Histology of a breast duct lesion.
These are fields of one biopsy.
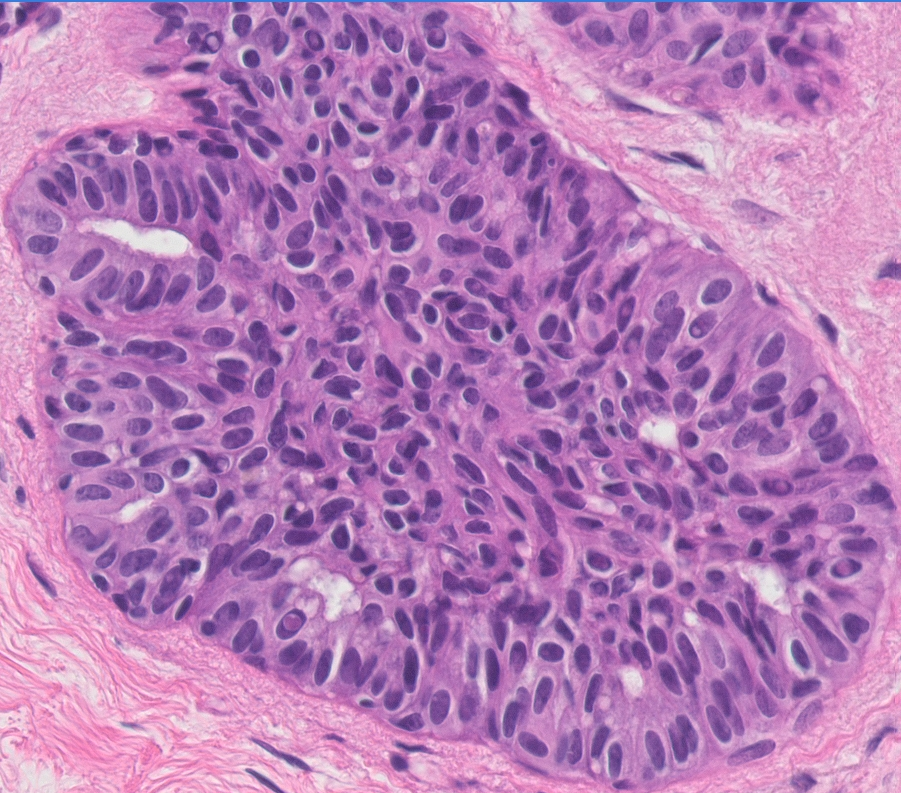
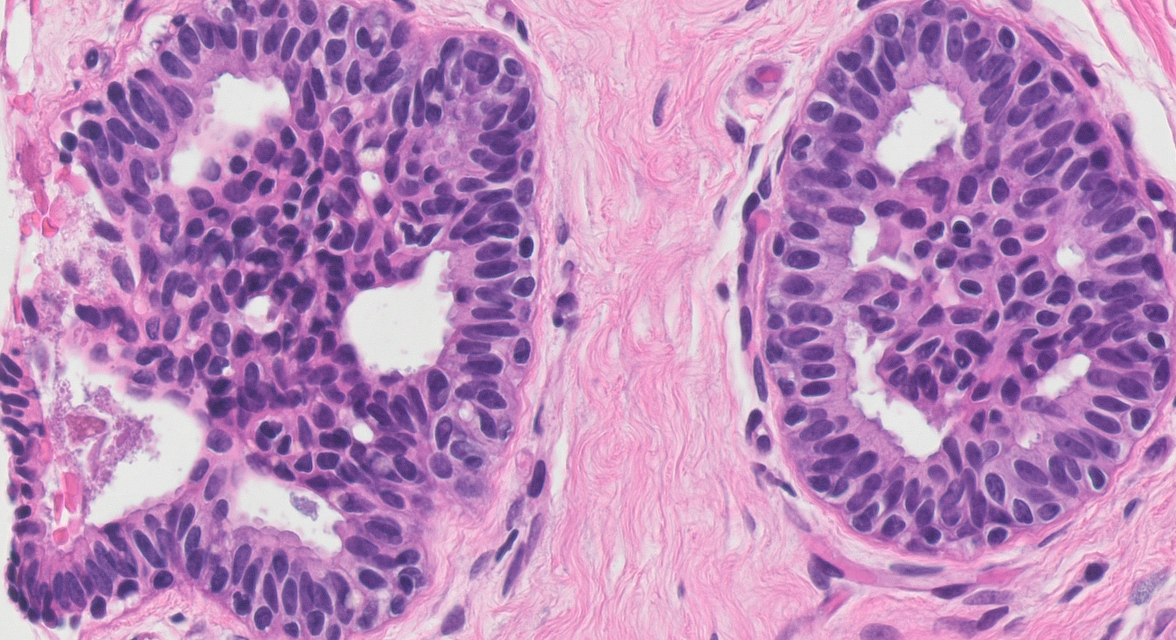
The findings are those of usual ductal hyperplasia.